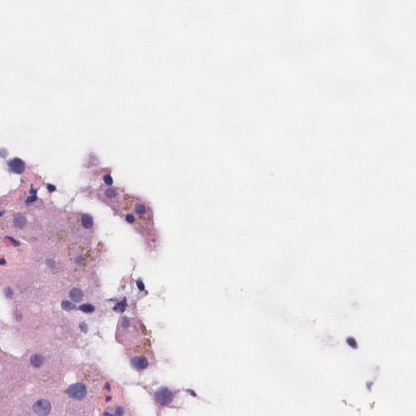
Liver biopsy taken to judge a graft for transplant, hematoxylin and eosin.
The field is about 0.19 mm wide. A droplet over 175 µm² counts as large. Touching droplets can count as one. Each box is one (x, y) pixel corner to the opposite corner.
Fat droplets take up about 0.8% of the tissue in this field, only small droplets, 5 in all.